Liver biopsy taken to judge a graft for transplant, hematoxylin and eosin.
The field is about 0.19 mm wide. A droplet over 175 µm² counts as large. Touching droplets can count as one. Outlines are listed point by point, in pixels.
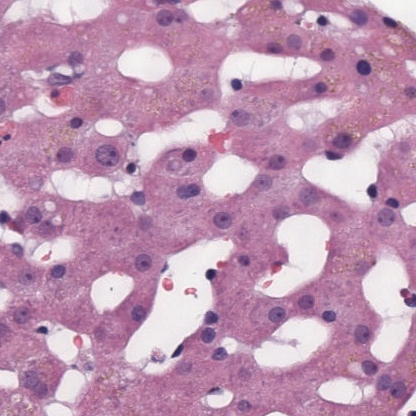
Fat droplets take up under 0.5% of the tissue in this field, only small droplets, 9 in all.